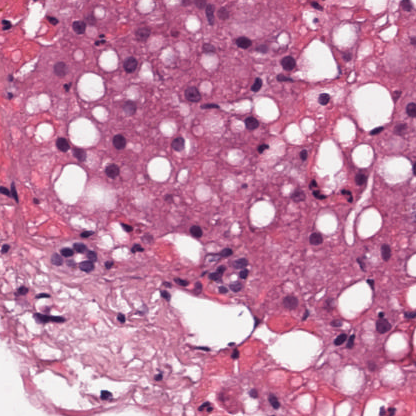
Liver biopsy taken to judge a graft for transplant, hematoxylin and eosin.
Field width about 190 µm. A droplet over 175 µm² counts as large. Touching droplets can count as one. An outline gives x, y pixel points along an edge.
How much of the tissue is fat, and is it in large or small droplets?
About 12%.
A mix of large and small droplets: 7 large fat droplets (about 6% of the tissue) and about 55 small fat droplets.
The 6 largest droplets:
(170, 302) (186, 320) (191, 340) (201, 348) (220, 348) (227, 343) (239, 341) (252, 328) (250, 314) (238, 304) (213, 303) (181, 290) (172, 290)
(309, 332) (304, 330) (295, 330) (291, 332) (284, 332) (278, 336) (271, 345) (271, 358) (288, 371) (298, 370) (312, 360) (317, 354) (317, 340)
(304, 45) (303, 48) (303, 74) (309, 77) (333, 78) (336, 72) (336, 68) (333, 66) (333, 72) (332, 73) (330, 72) (330, 65) (332, 64) (332, 50) (330, 45) (325, 43) (307, 43) (306, 45)
(350, 118) (342, 118) (337, 126) (335, 127) (335, 133) (338, 137) (337, 139) (327, 139) (324, 144) (318, 149) (318, 152) (316, 156) (315, 172) (320, 176) (335, 177) (339, 173) (340, 169) (337, 168) (337, 165) (338, 164) (338, 160) (340, 159) (341, 160) (341, 167) (341, 145) (338, 140) (339, 139) (342, 142) (351, 142) (352, 141) (353, 142) (352, 141) (354, 137) (354, 123)
(374, 284) (370, 281) (359, 281) (346, 289) (336, 303) (336, 310) (338, 313) (348, 315) (362, 315) (366, 311) (368, 311) (368, 308) (372, 303) (374, 306) (374, 300) (373, 301) (372, 300) (374, 298)
(366, 86) (363, 89) (361, 89) (355, 96) (355, 109) (358, 117) (361, 121) (370, 125) (383, 126) (389, 119) (389, 113) (385, 109) (389, 108) (391, 110) (391, 114) (390, 97) (386, 91) (381, 87)